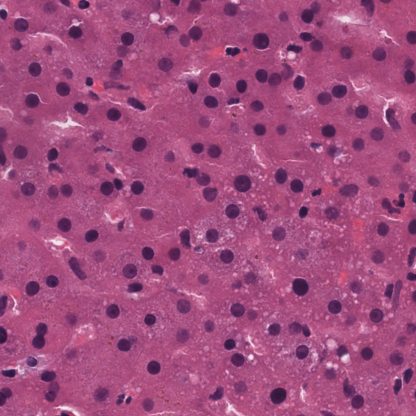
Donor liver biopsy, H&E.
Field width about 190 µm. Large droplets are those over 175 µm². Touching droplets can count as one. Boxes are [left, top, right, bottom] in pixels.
Steatosis: under 0.5% of the tissue area
Pattern: only small droplets
Droplets: 10 small droplets